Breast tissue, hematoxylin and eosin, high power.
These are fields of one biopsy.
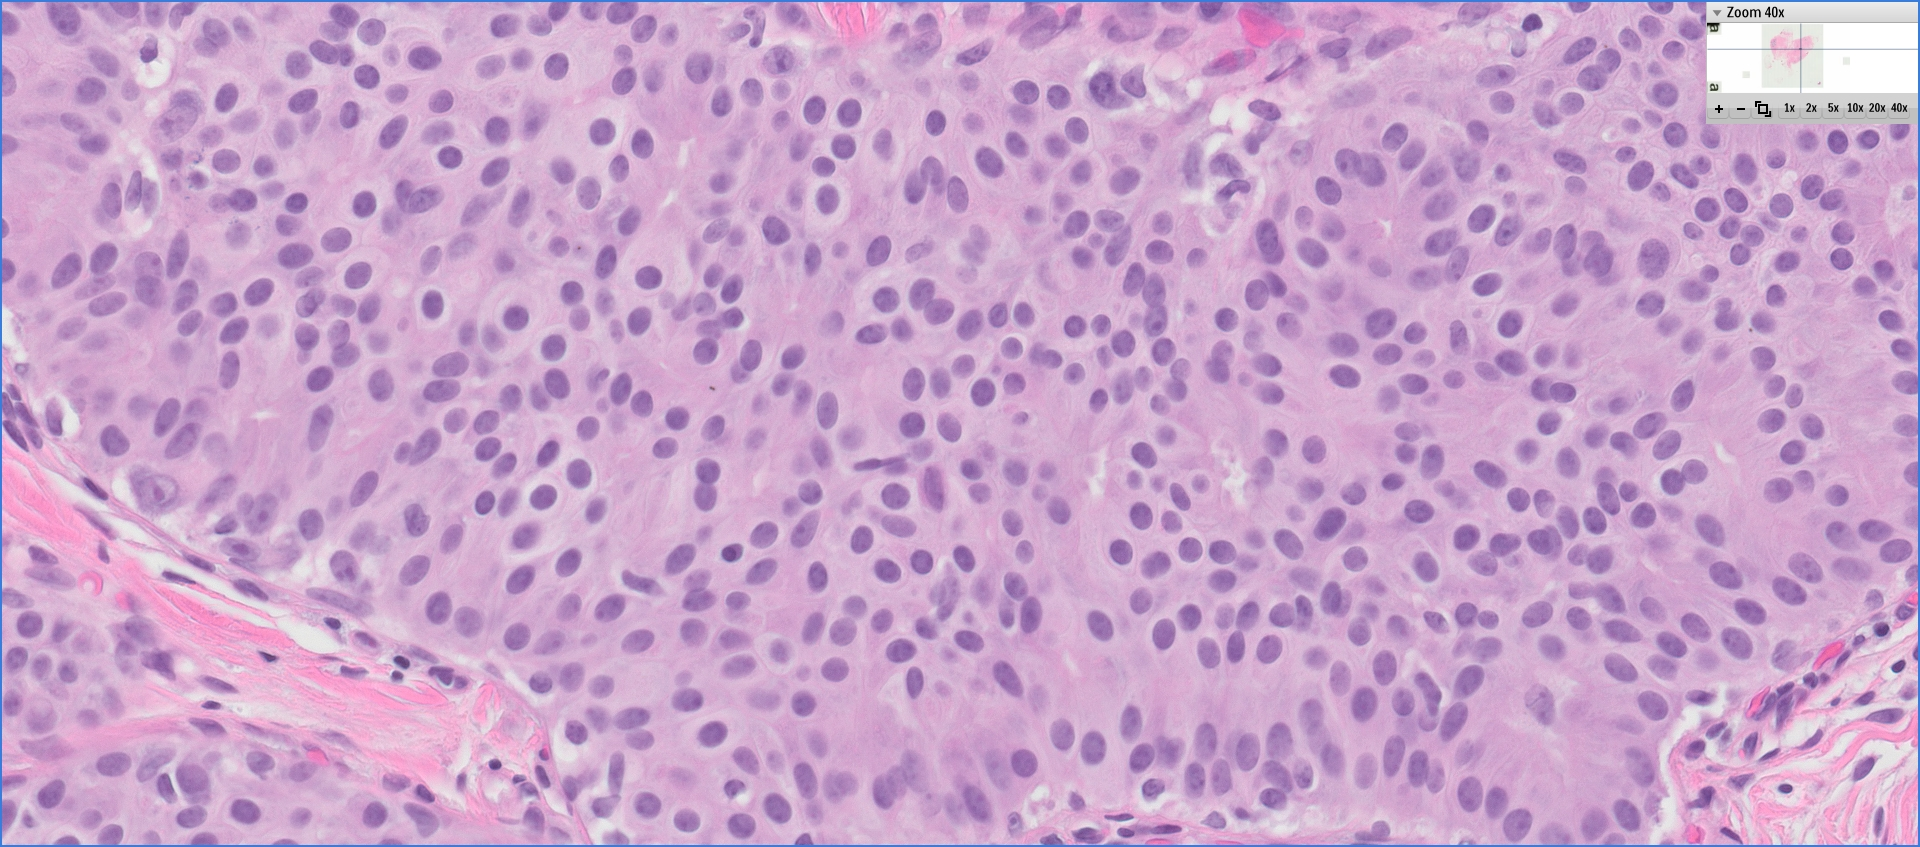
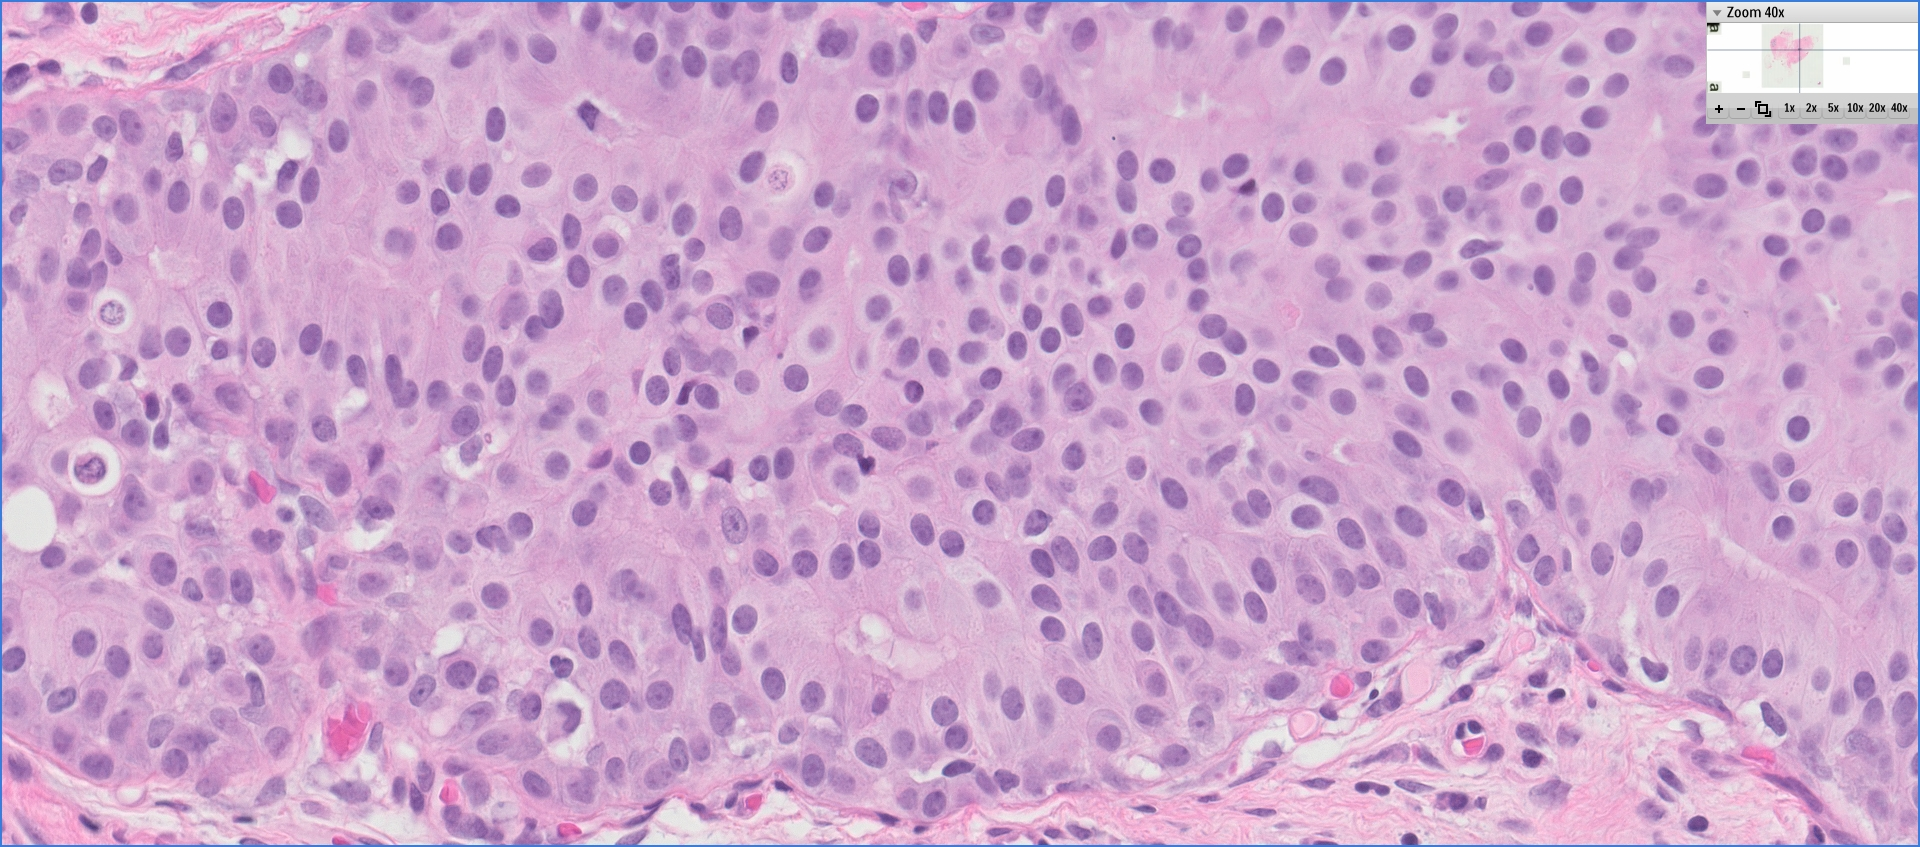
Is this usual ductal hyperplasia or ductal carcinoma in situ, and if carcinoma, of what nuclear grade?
Ductal carcinoma in situ (DCIS).
Low grade.
The report was unsure: severe atypical ductal hyperplasia, possibly DCIS grade 1.